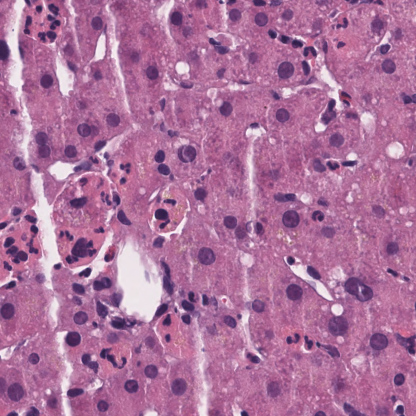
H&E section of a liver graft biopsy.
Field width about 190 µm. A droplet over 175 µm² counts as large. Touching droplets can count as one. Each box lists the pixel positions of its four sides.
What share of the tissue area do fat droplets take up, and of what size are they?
Under 0.5%.
Only small droplets, 7 in all.